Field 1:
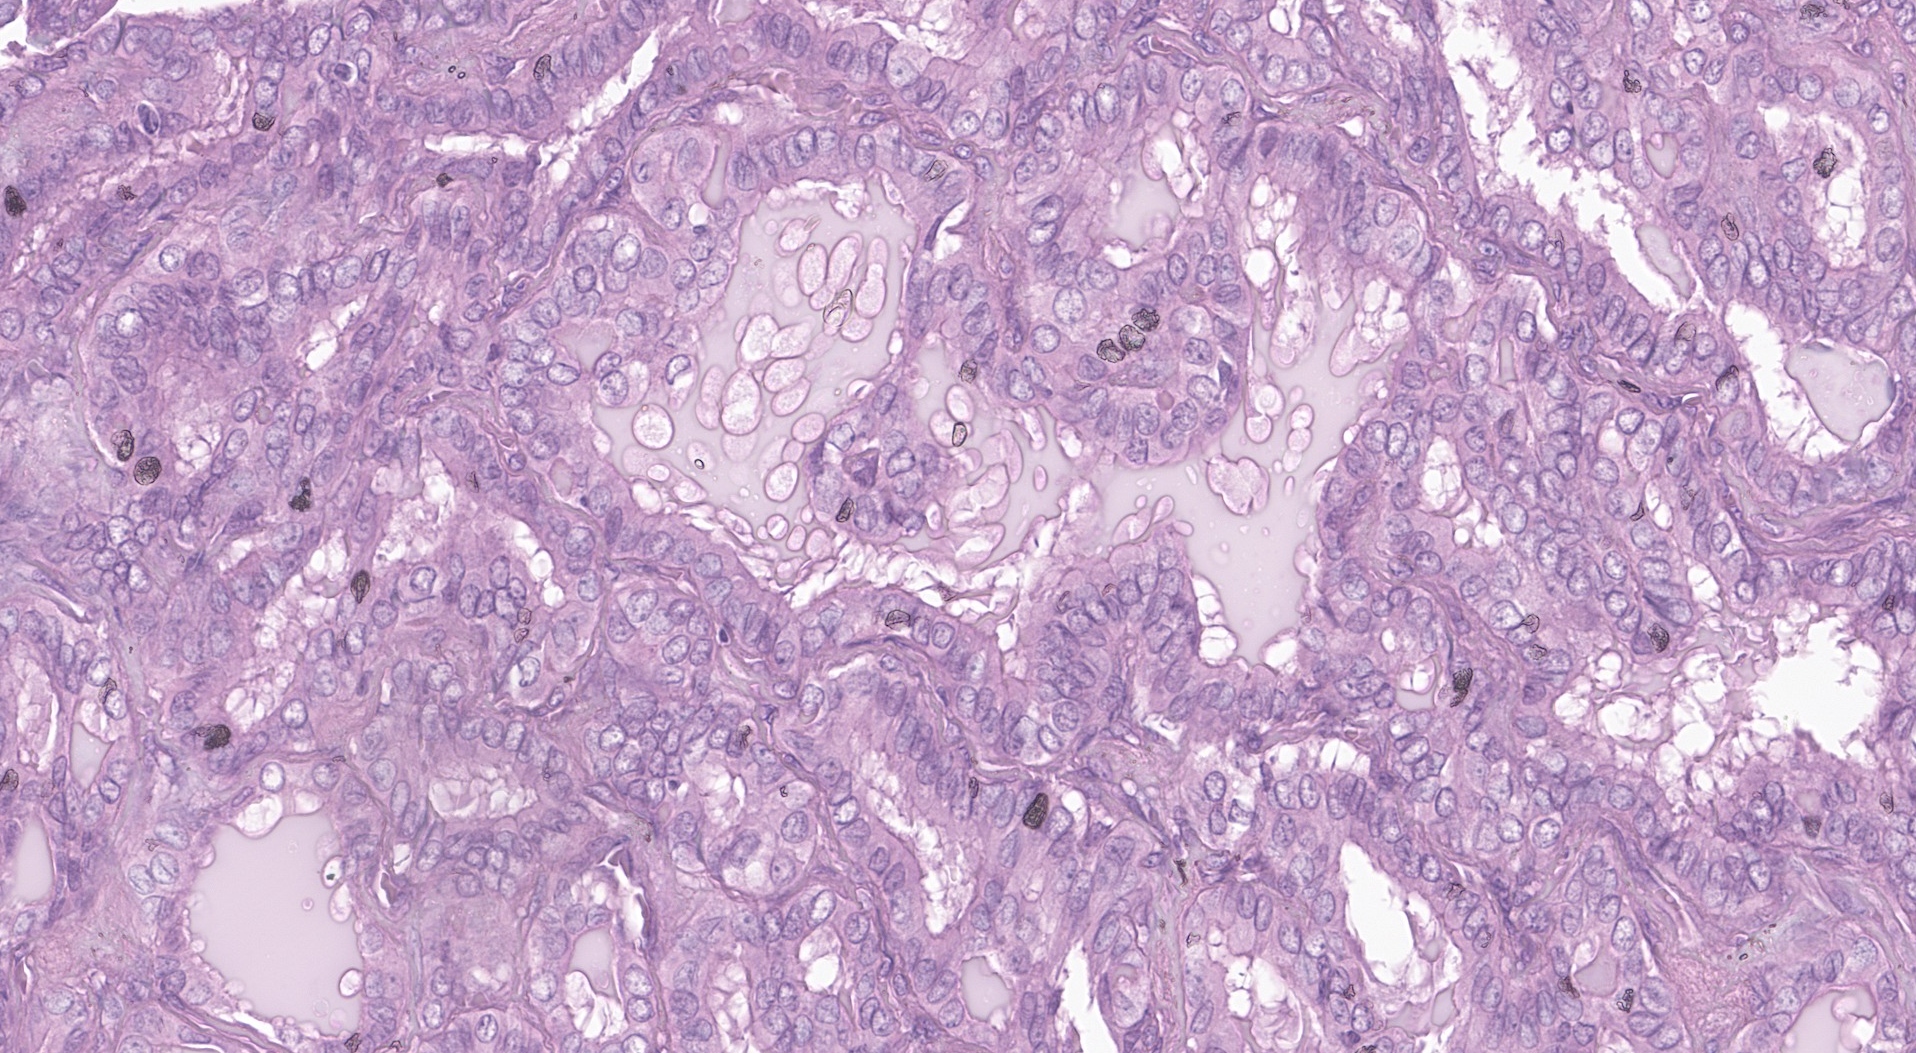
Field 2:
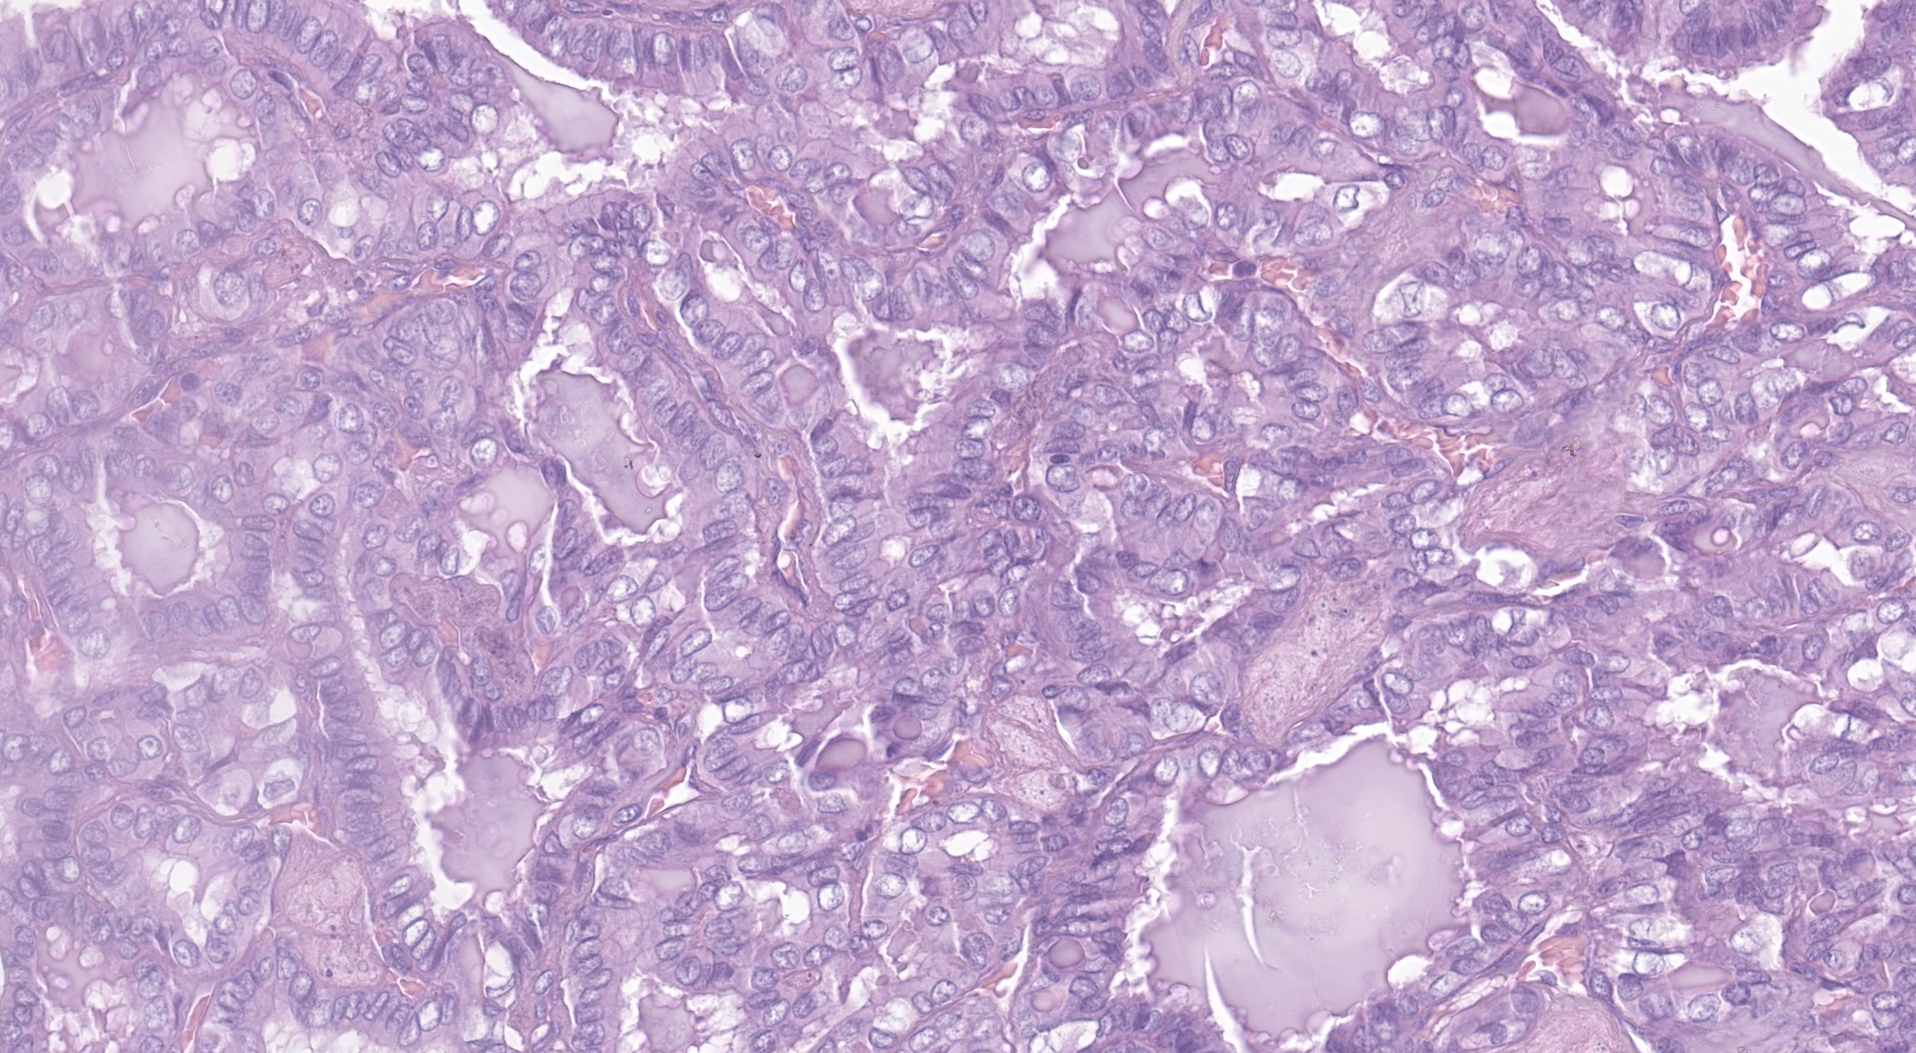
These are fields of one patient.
Histology of the thyroid, H&E, 40x.
Findings: consistent with papillary carcinoma.